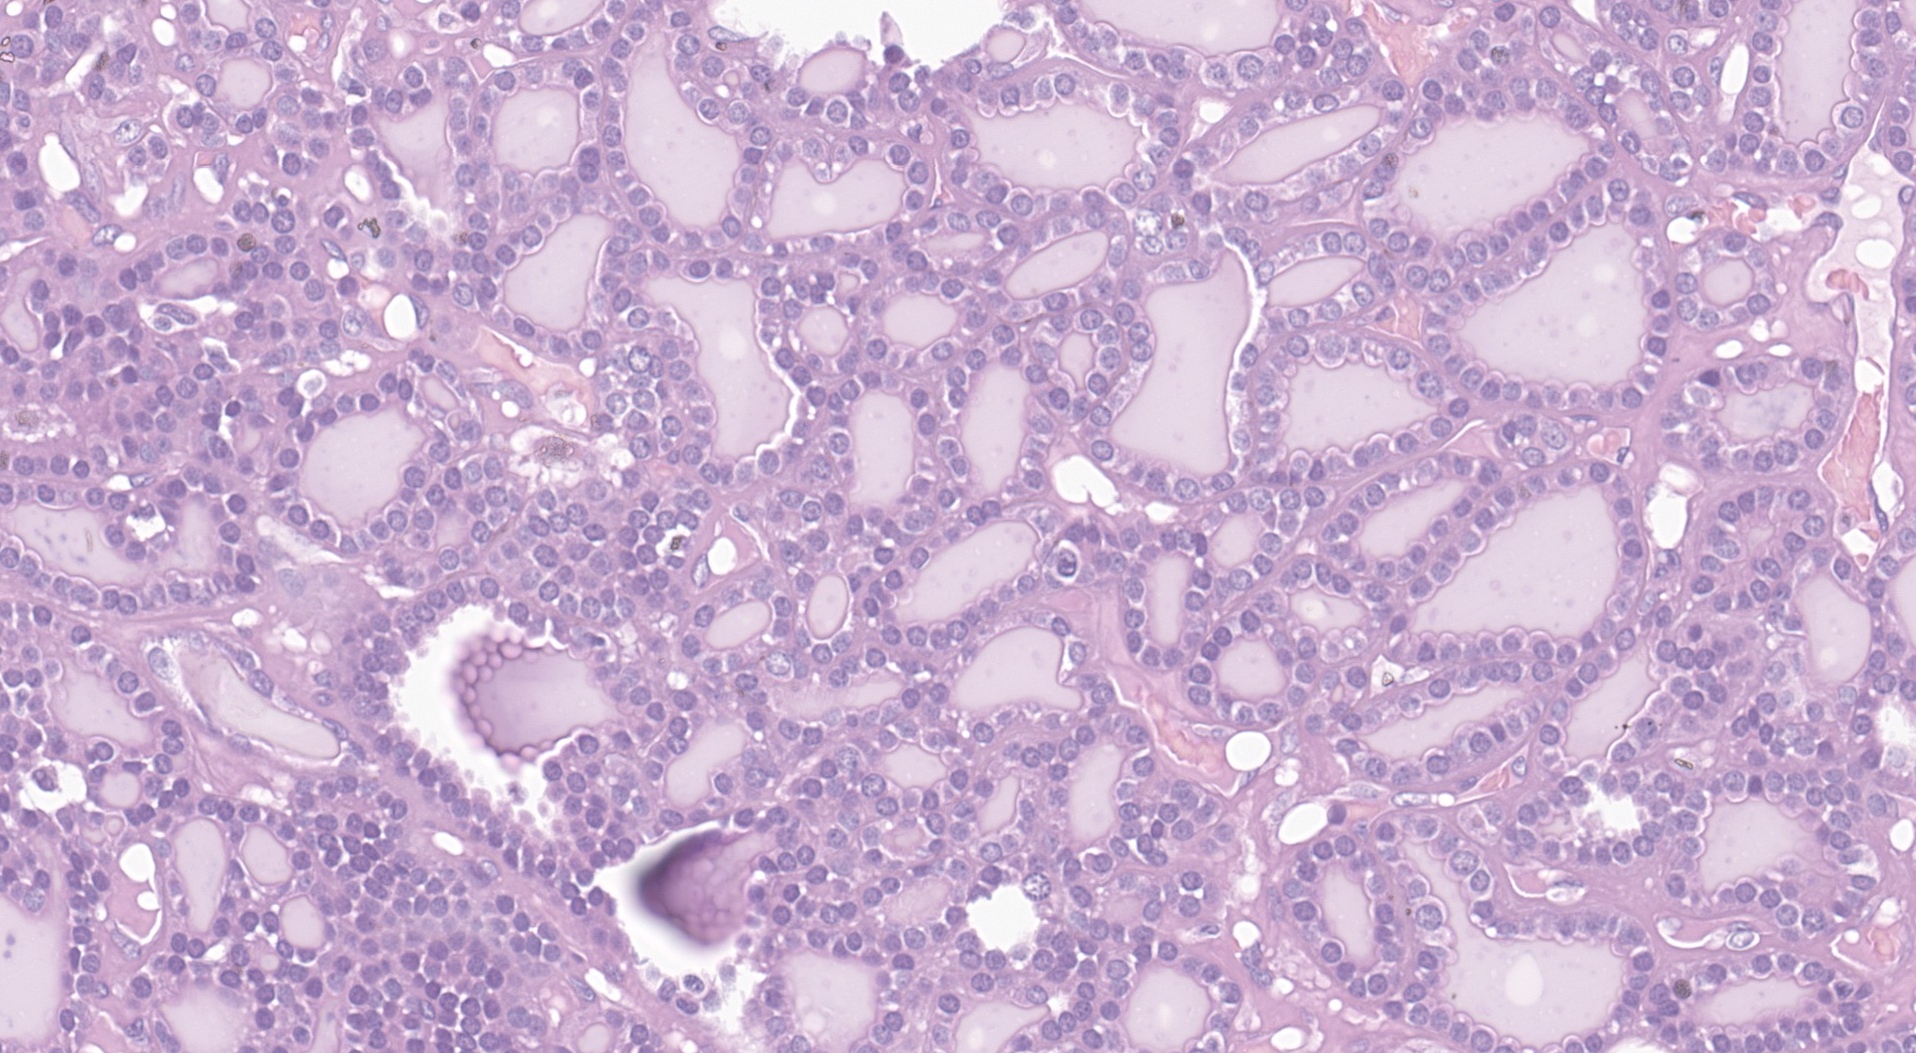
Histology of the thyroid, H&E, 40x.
Microscopy: no features of papillary thyroid carcinoma.